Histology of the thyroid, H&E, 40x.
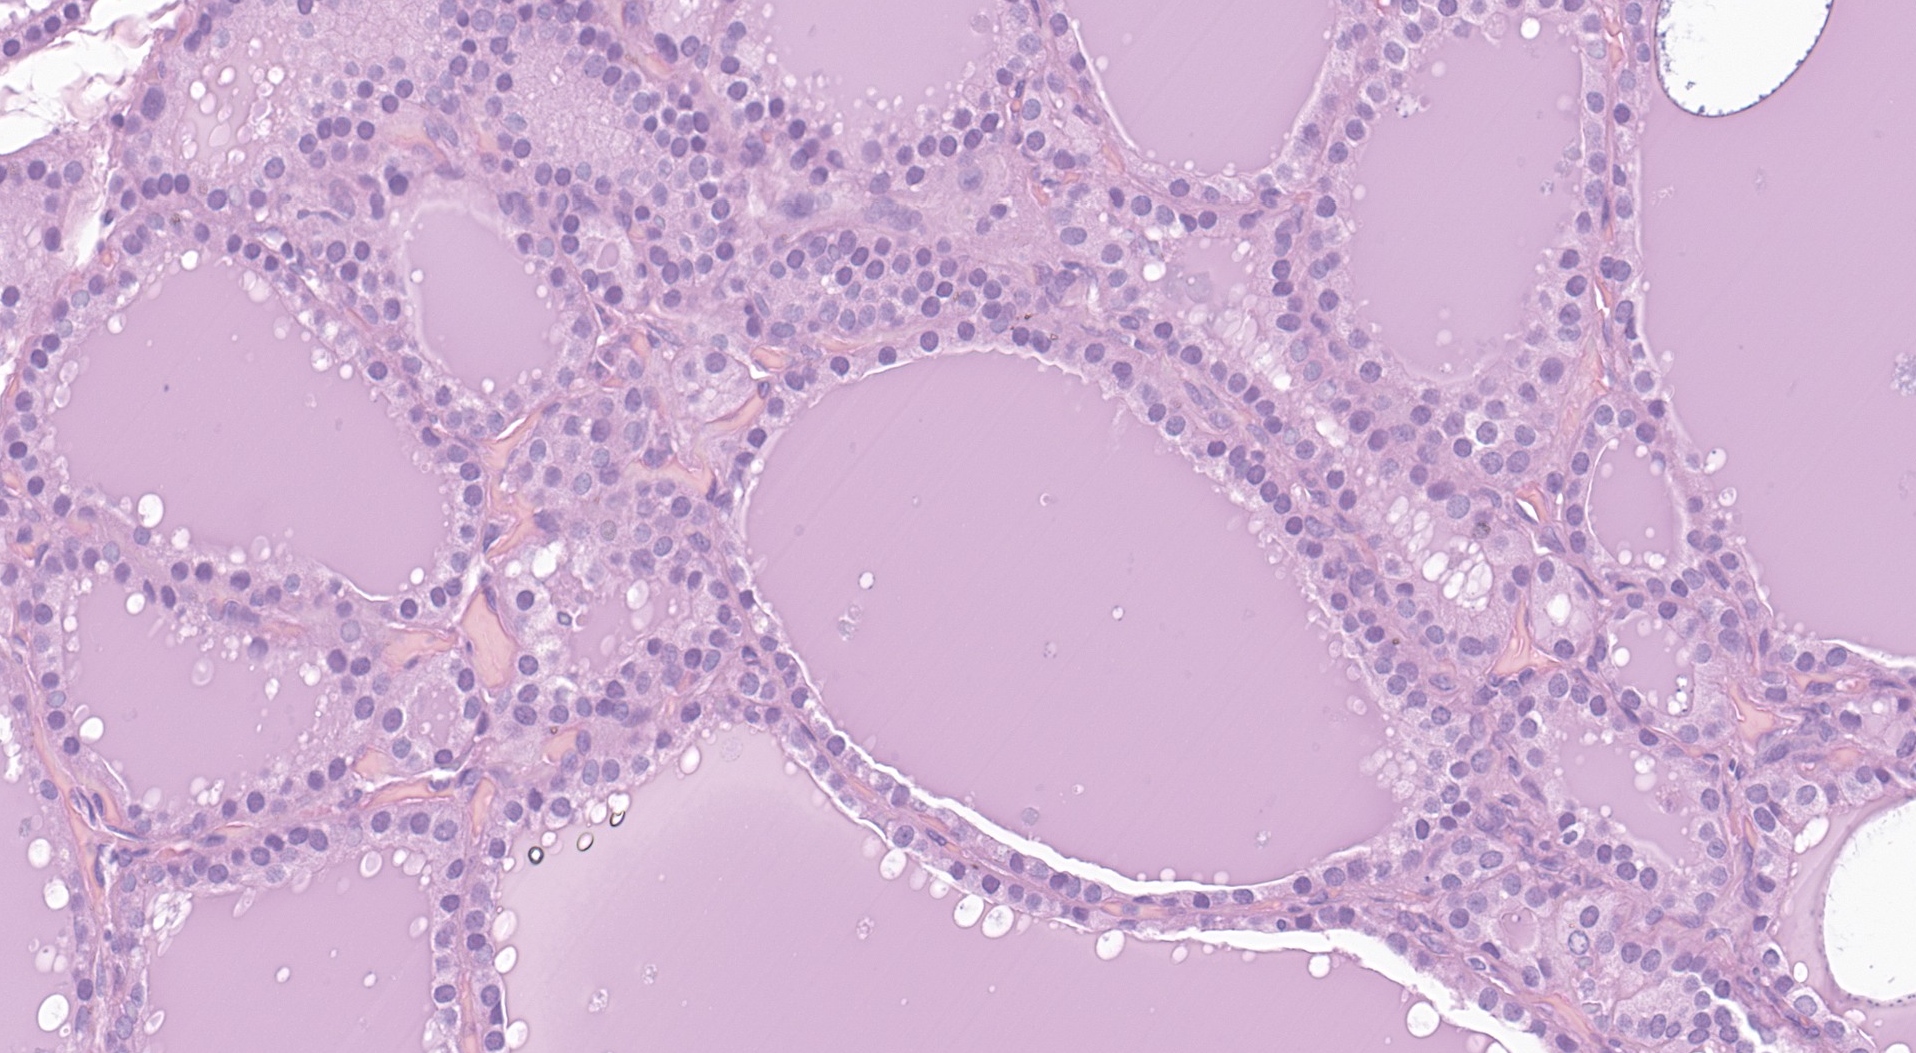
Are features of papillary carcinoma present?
No. This thyroid tissue does not look like papillary carcinoma.